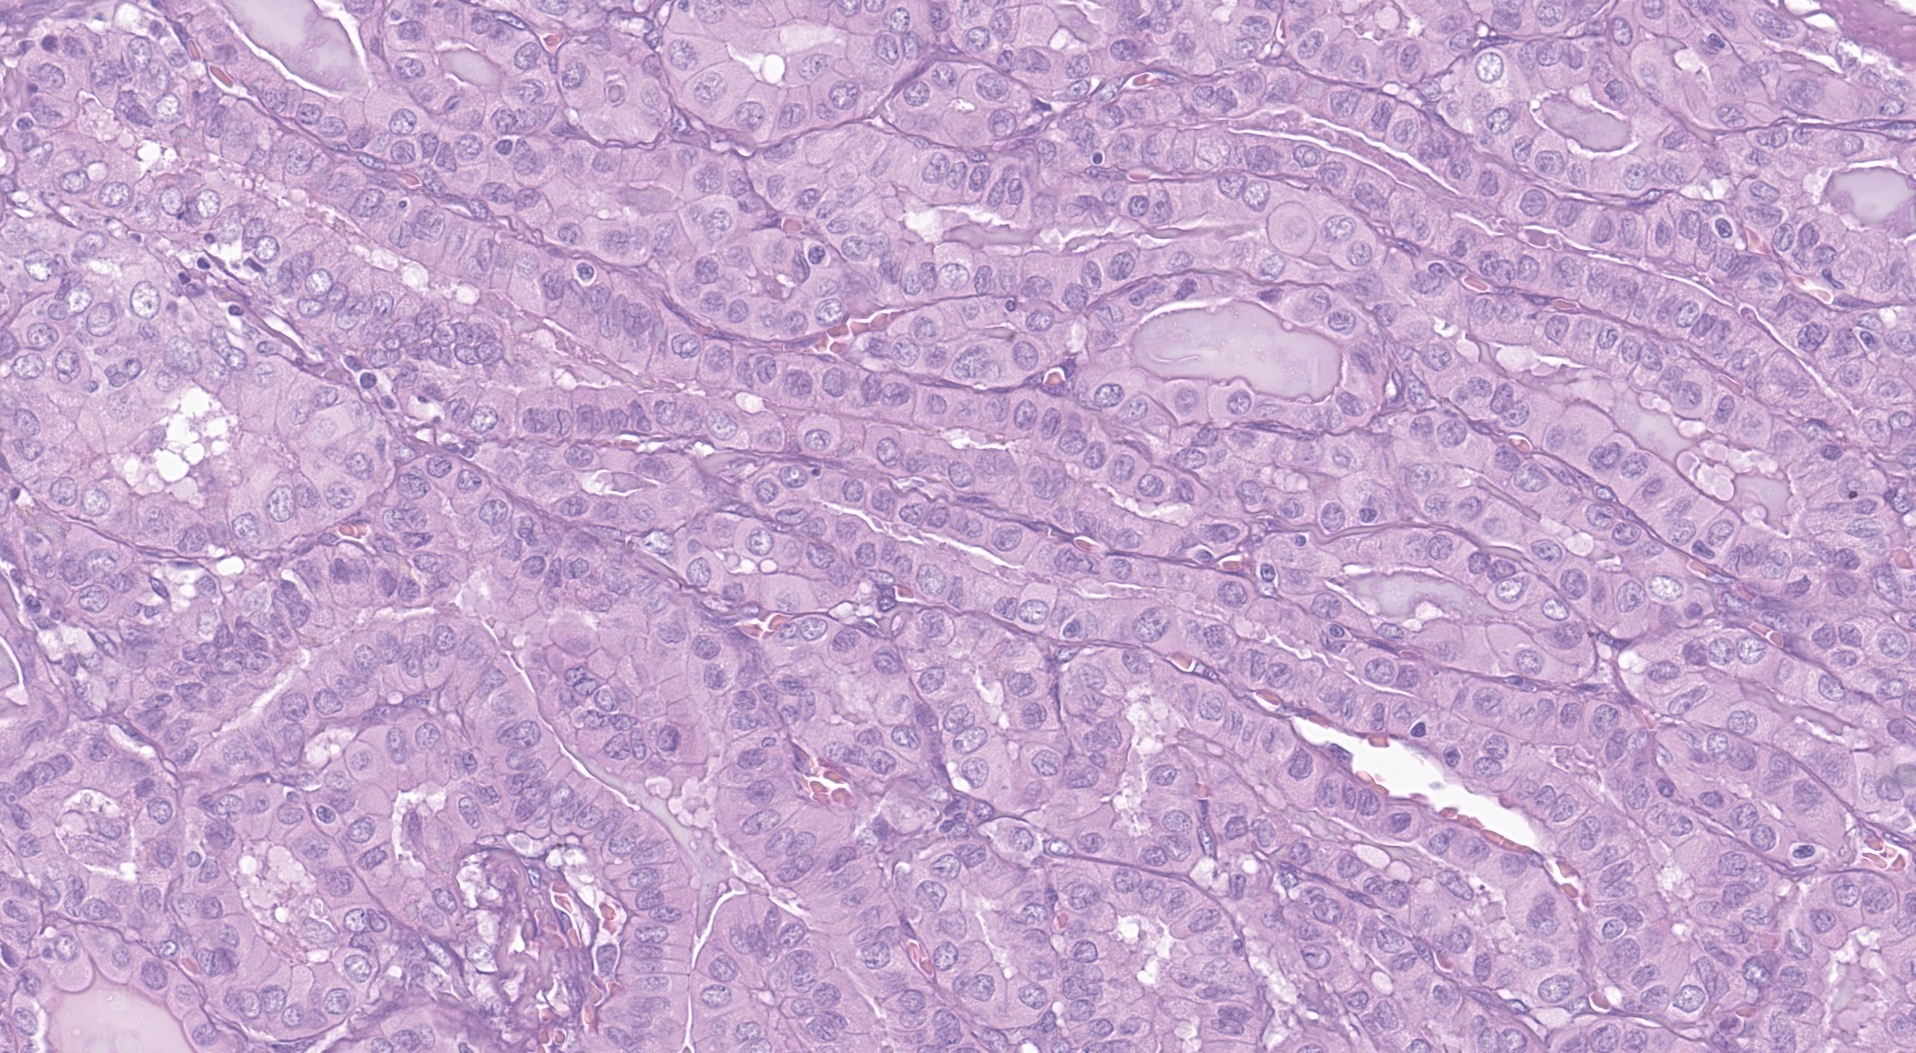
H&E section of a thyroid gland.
The appearance is that of papillary thyroid carcinoma.